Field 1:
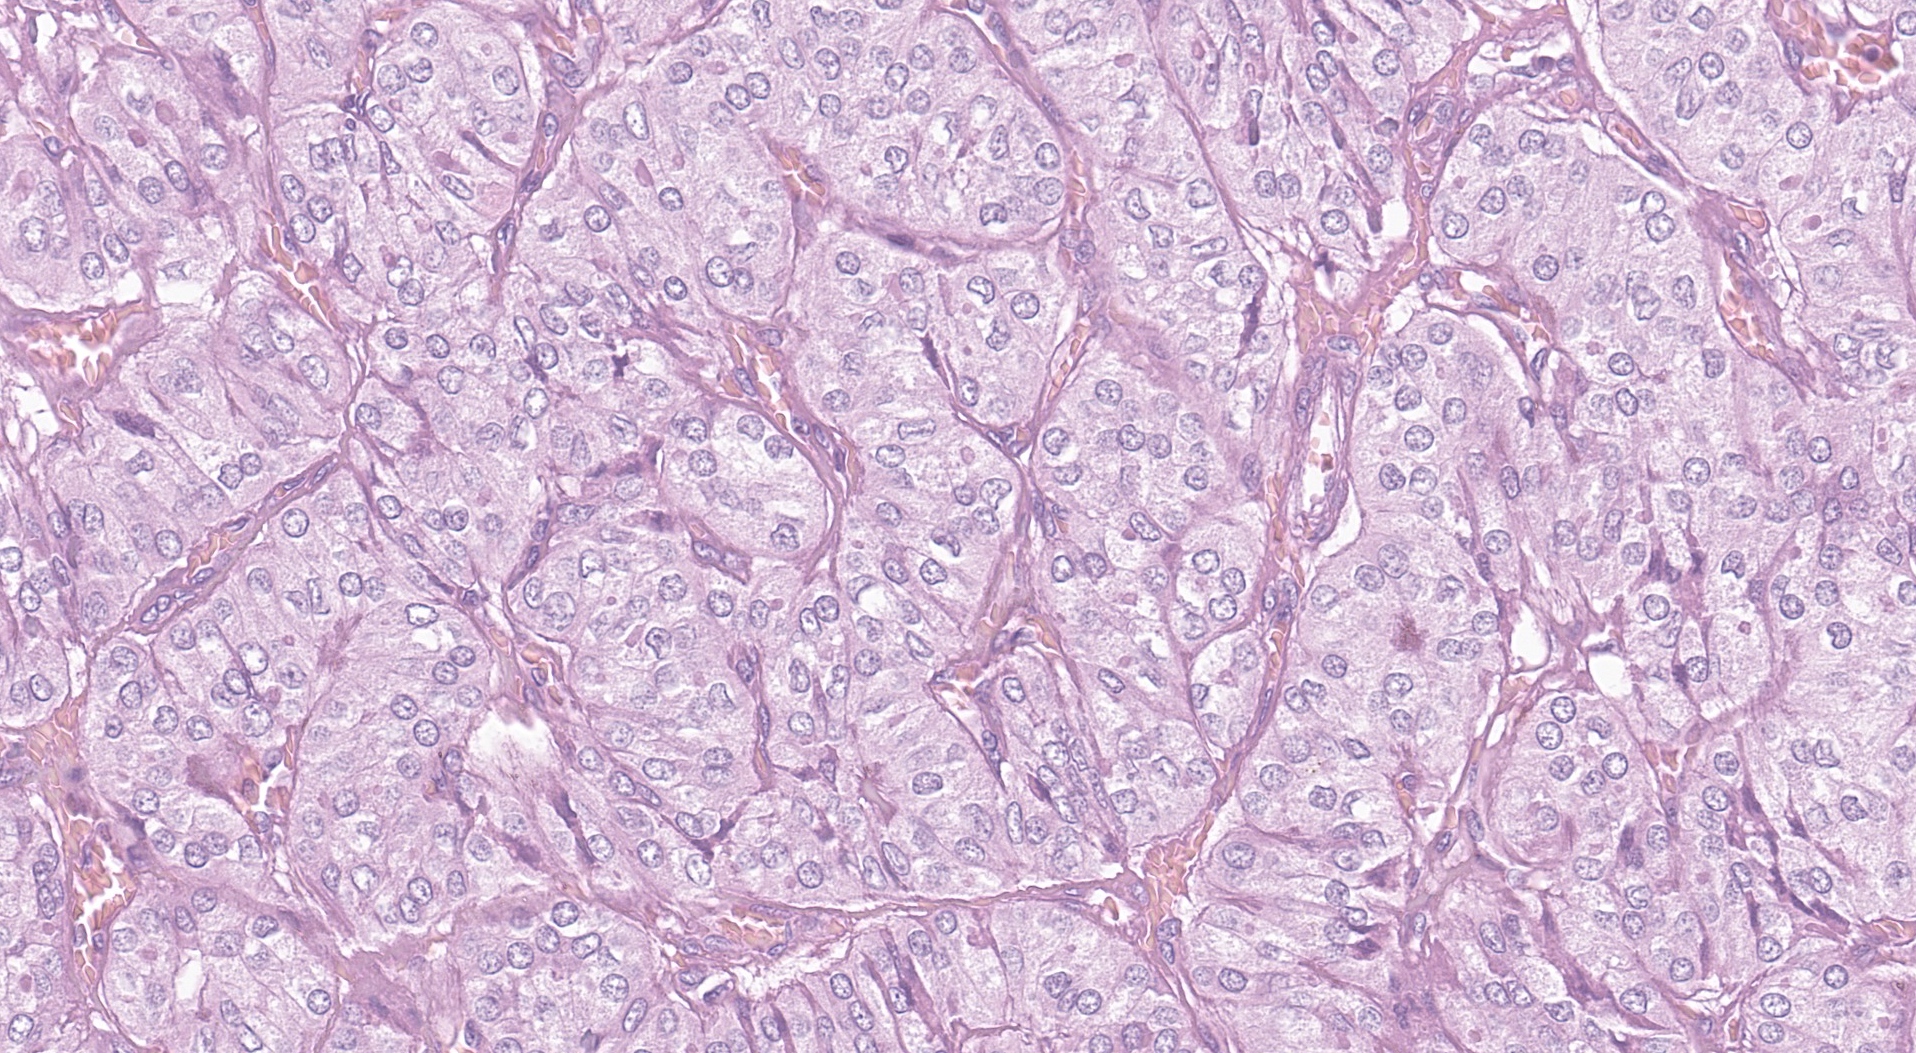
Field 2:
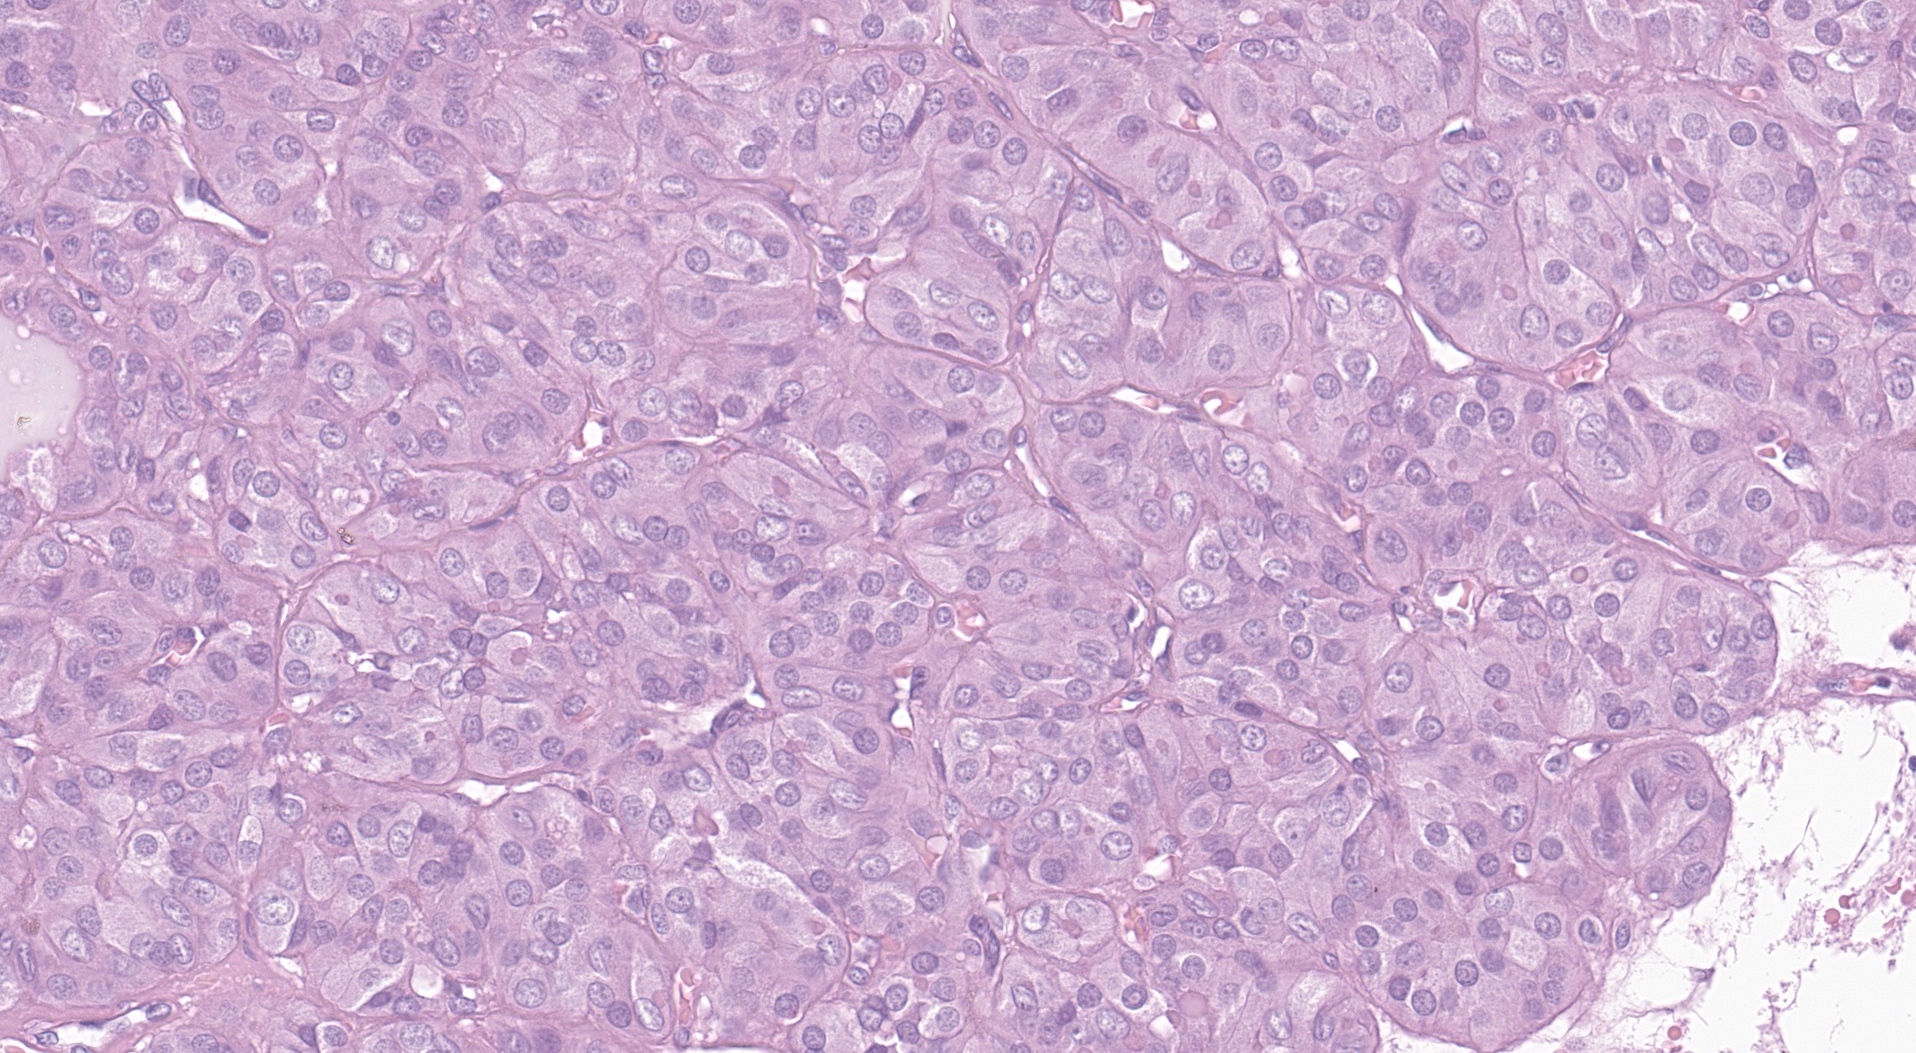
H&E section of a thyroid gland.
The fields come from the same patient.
Field 1: features of papillary thyroid carcinoma.
Field 2: features of papillary thyroid carcinoma.